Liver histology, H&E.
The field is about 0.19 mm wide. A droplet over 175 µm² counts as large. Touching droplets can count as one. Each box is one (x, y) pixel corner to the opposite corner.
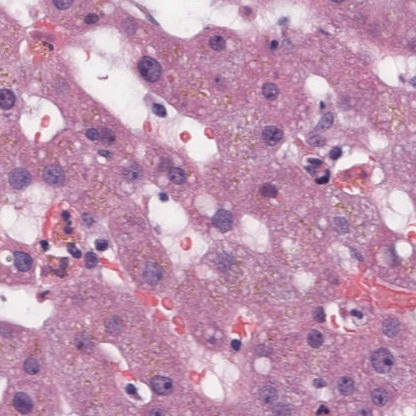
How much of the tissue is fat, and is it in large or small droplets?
About 1.5%.
Only small droplets, about 30 in all.